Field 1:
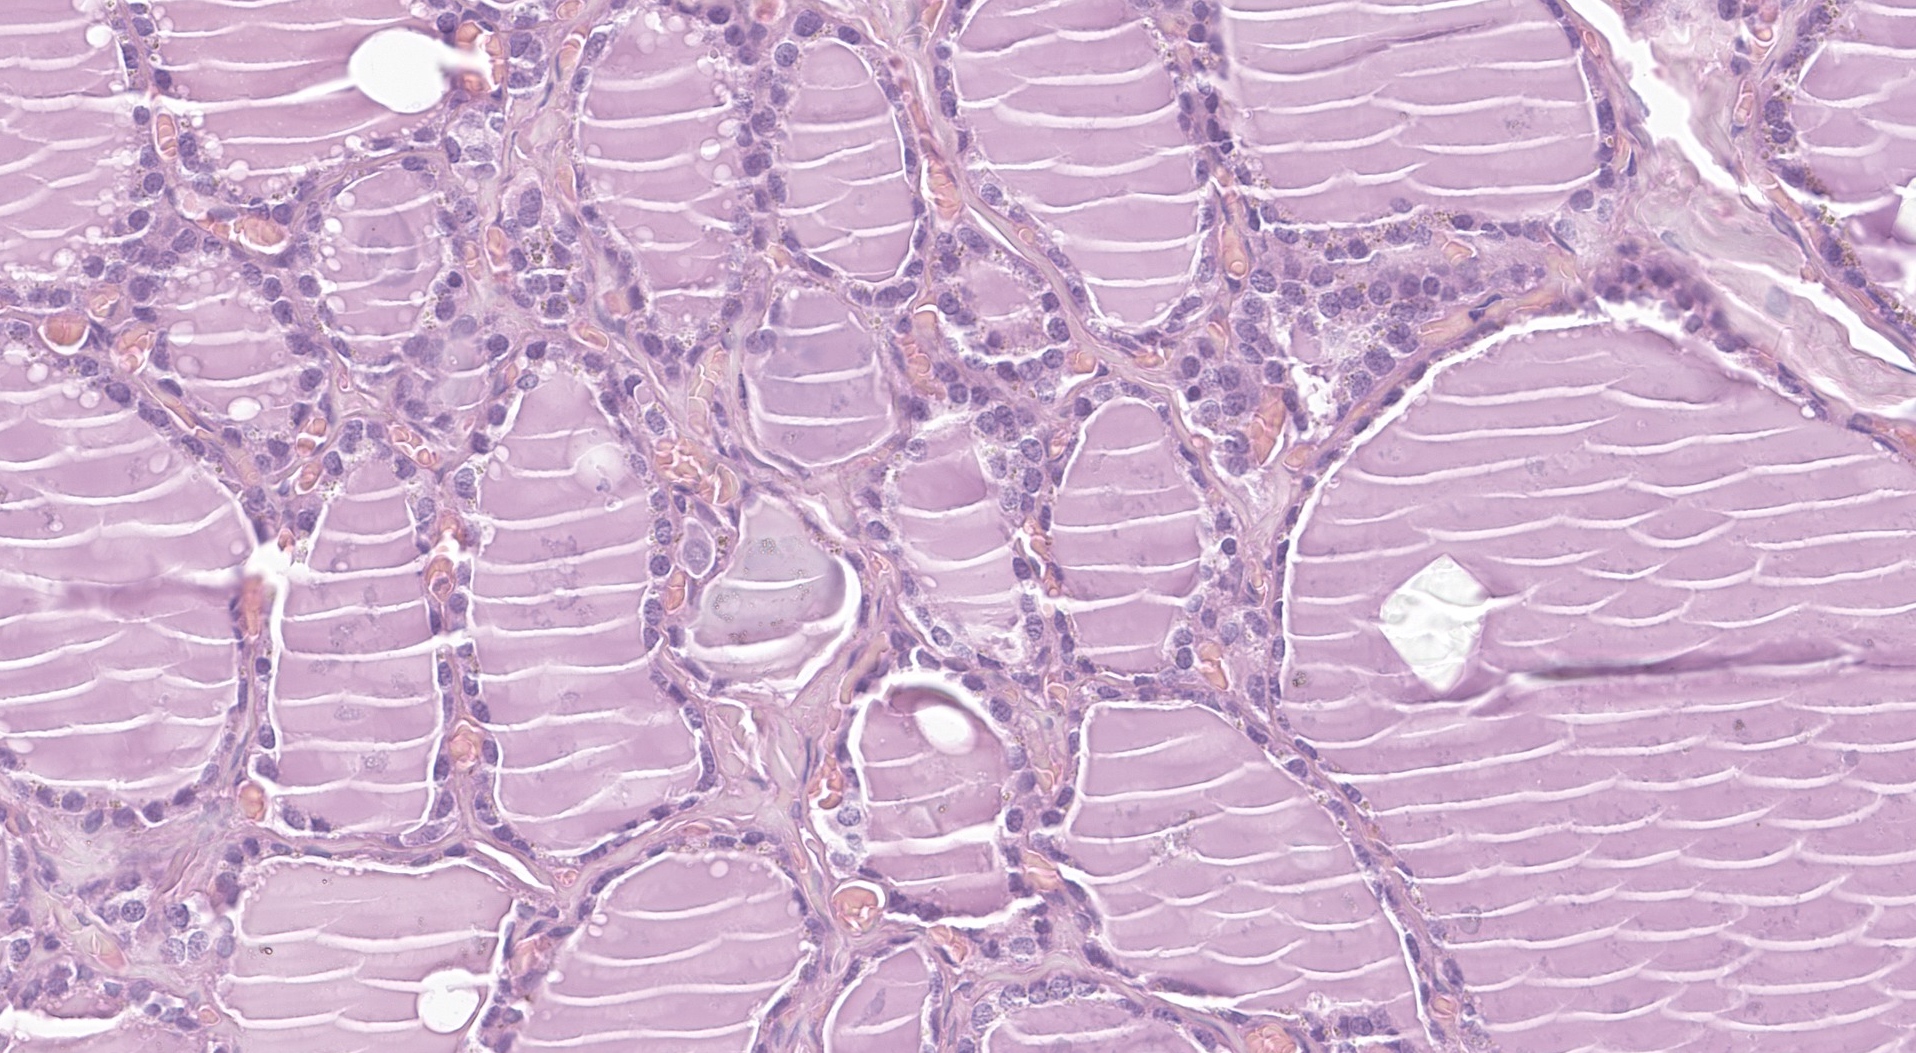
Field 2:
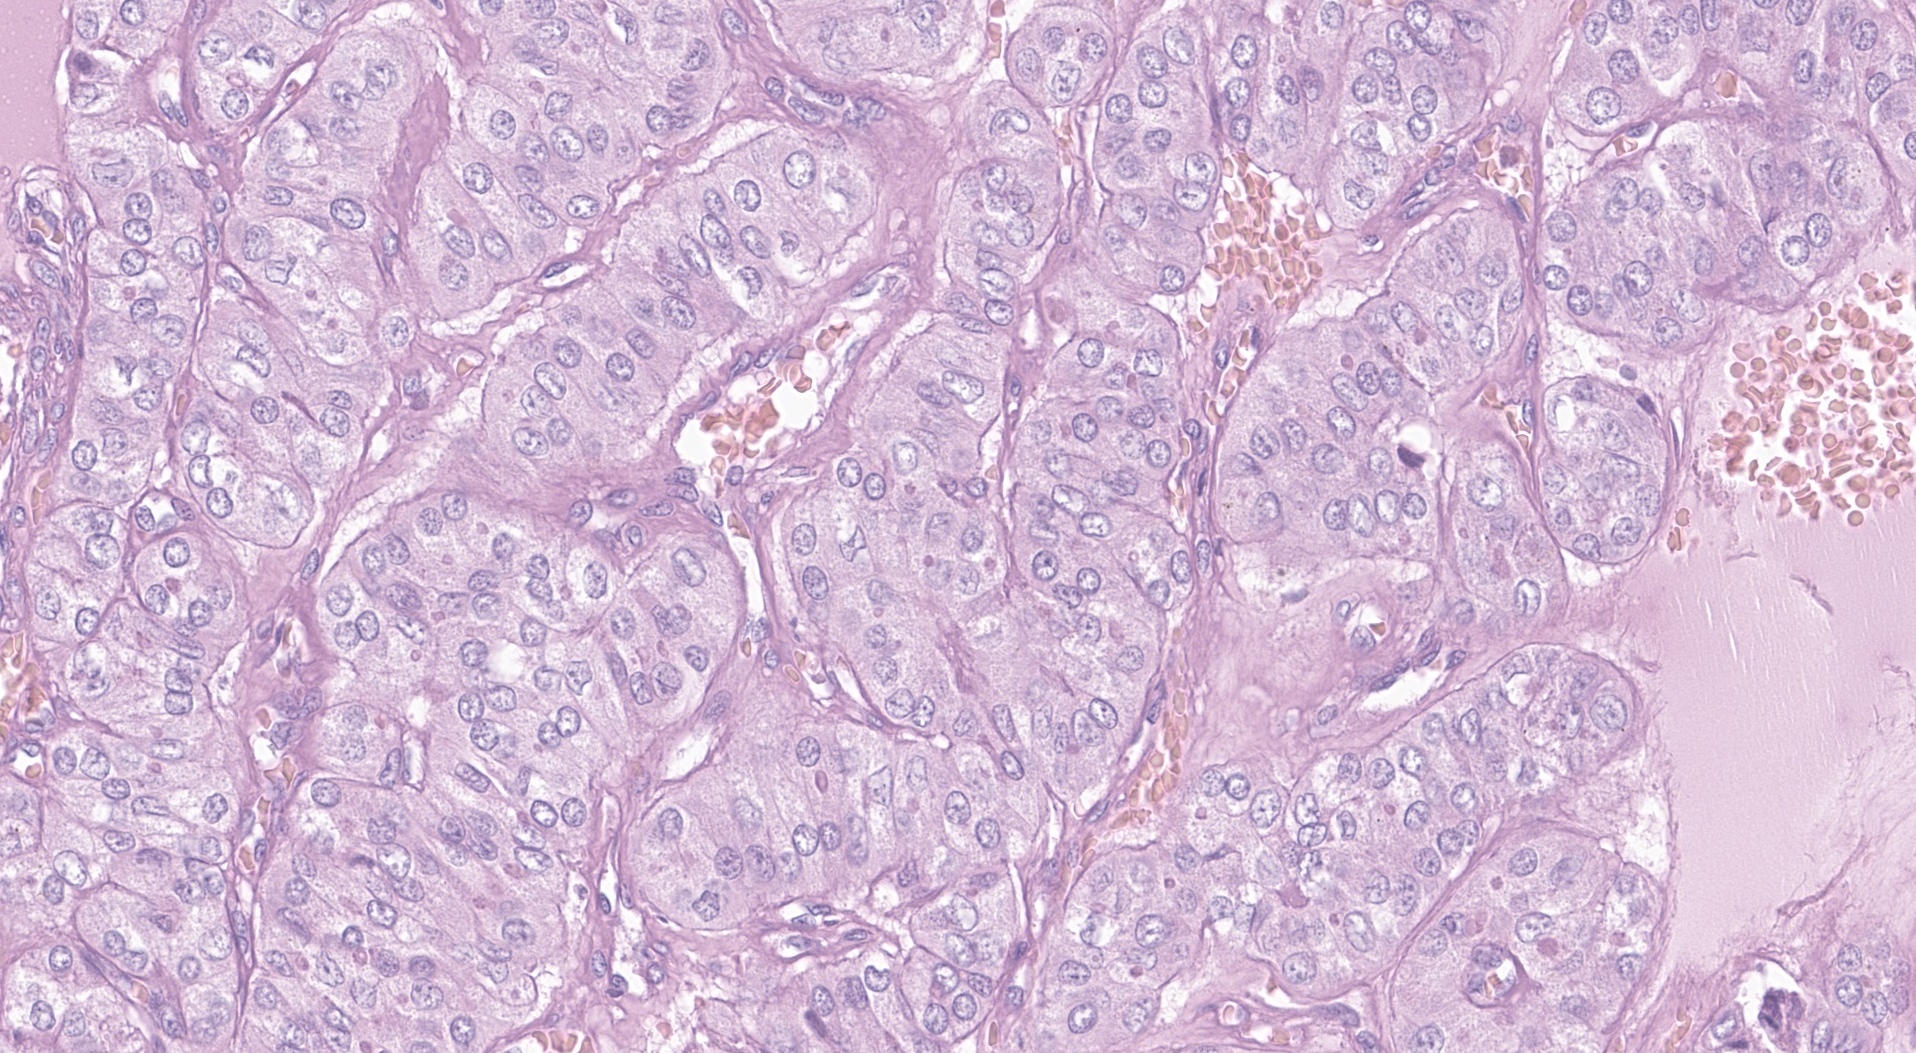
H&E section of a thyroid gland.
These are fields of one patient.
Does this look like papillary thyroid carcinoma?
Field 1: no features of papillary thyroid carcinoma.
Field 2: features of papillary thyroid carcinoma.